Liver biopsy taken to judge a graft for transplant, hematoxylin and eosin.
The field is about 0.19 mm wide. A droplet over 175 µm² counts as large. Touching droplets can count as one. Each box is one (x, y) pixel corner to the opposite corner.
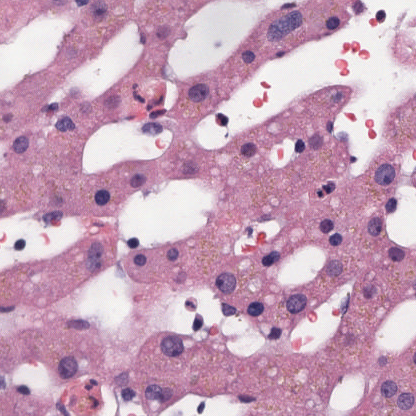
Steatosis: about 0.9% of the tissue area
Pattern: only small droplets
Droplets: about 20 small fat droplets